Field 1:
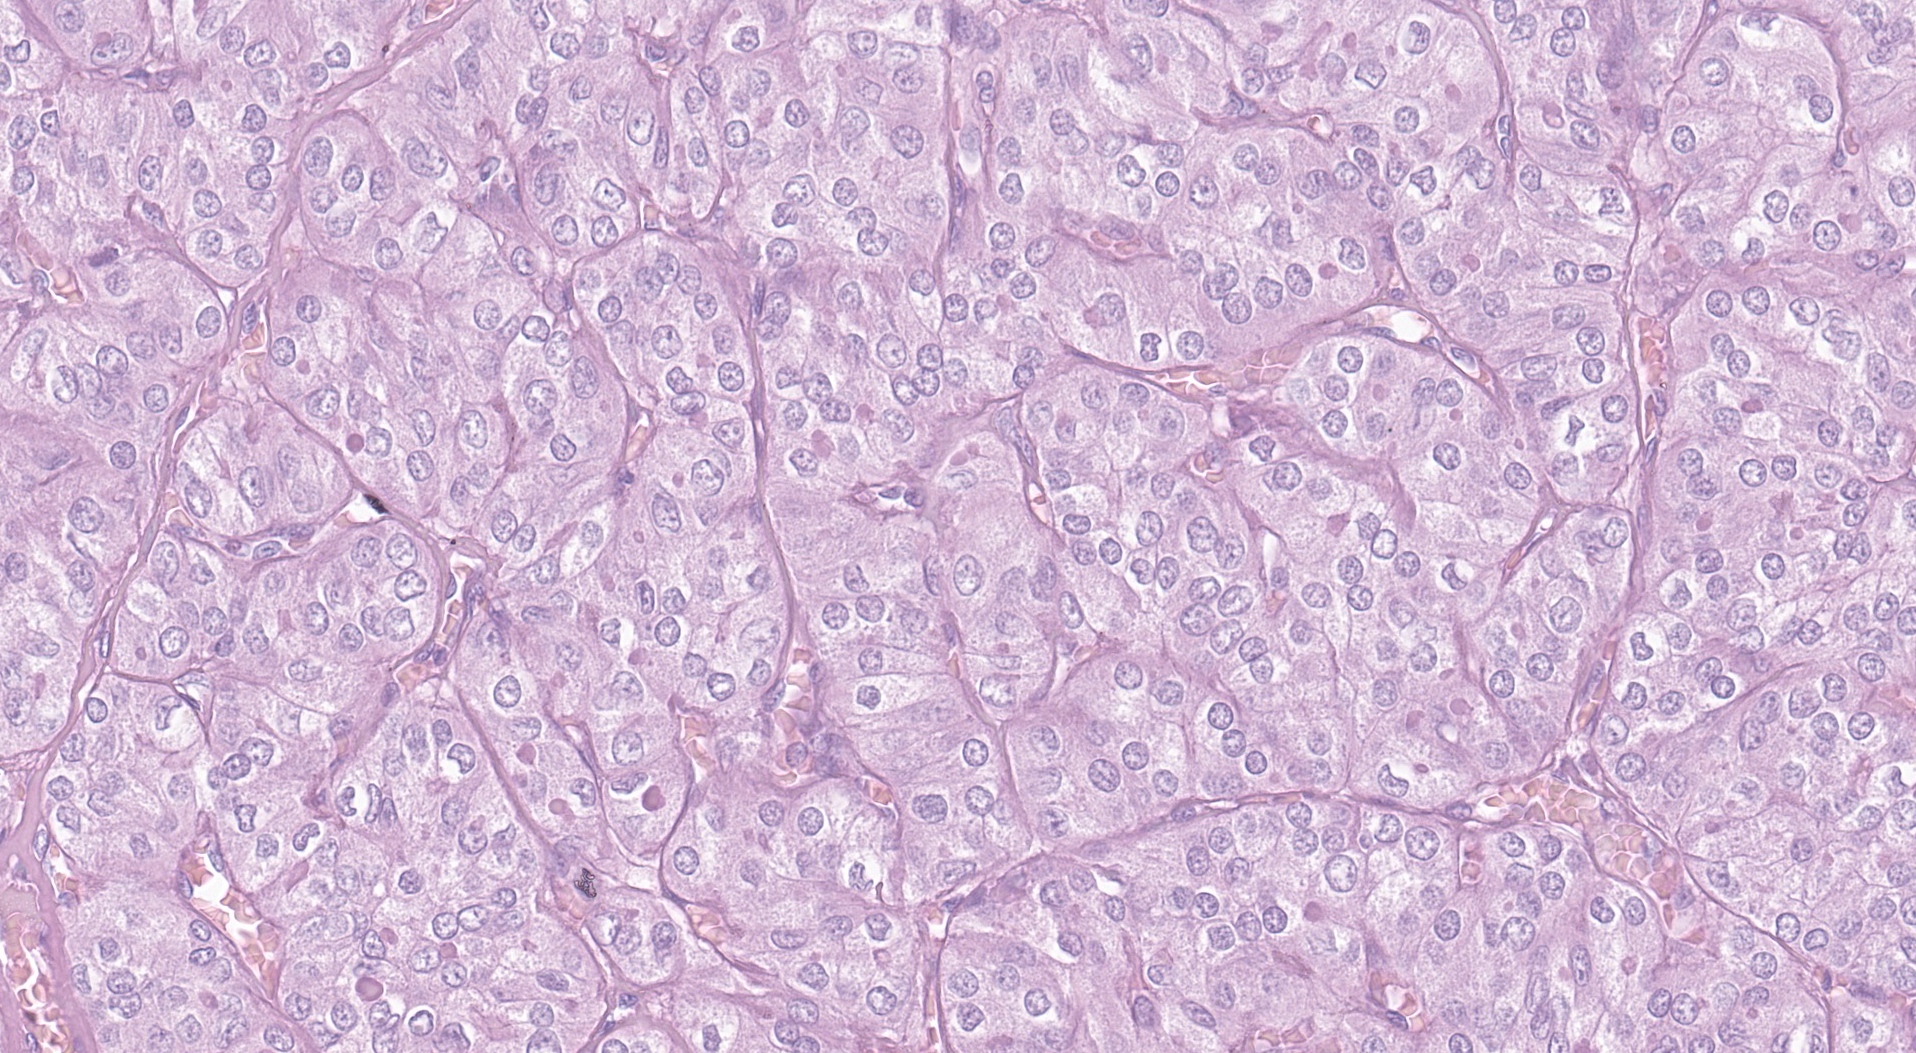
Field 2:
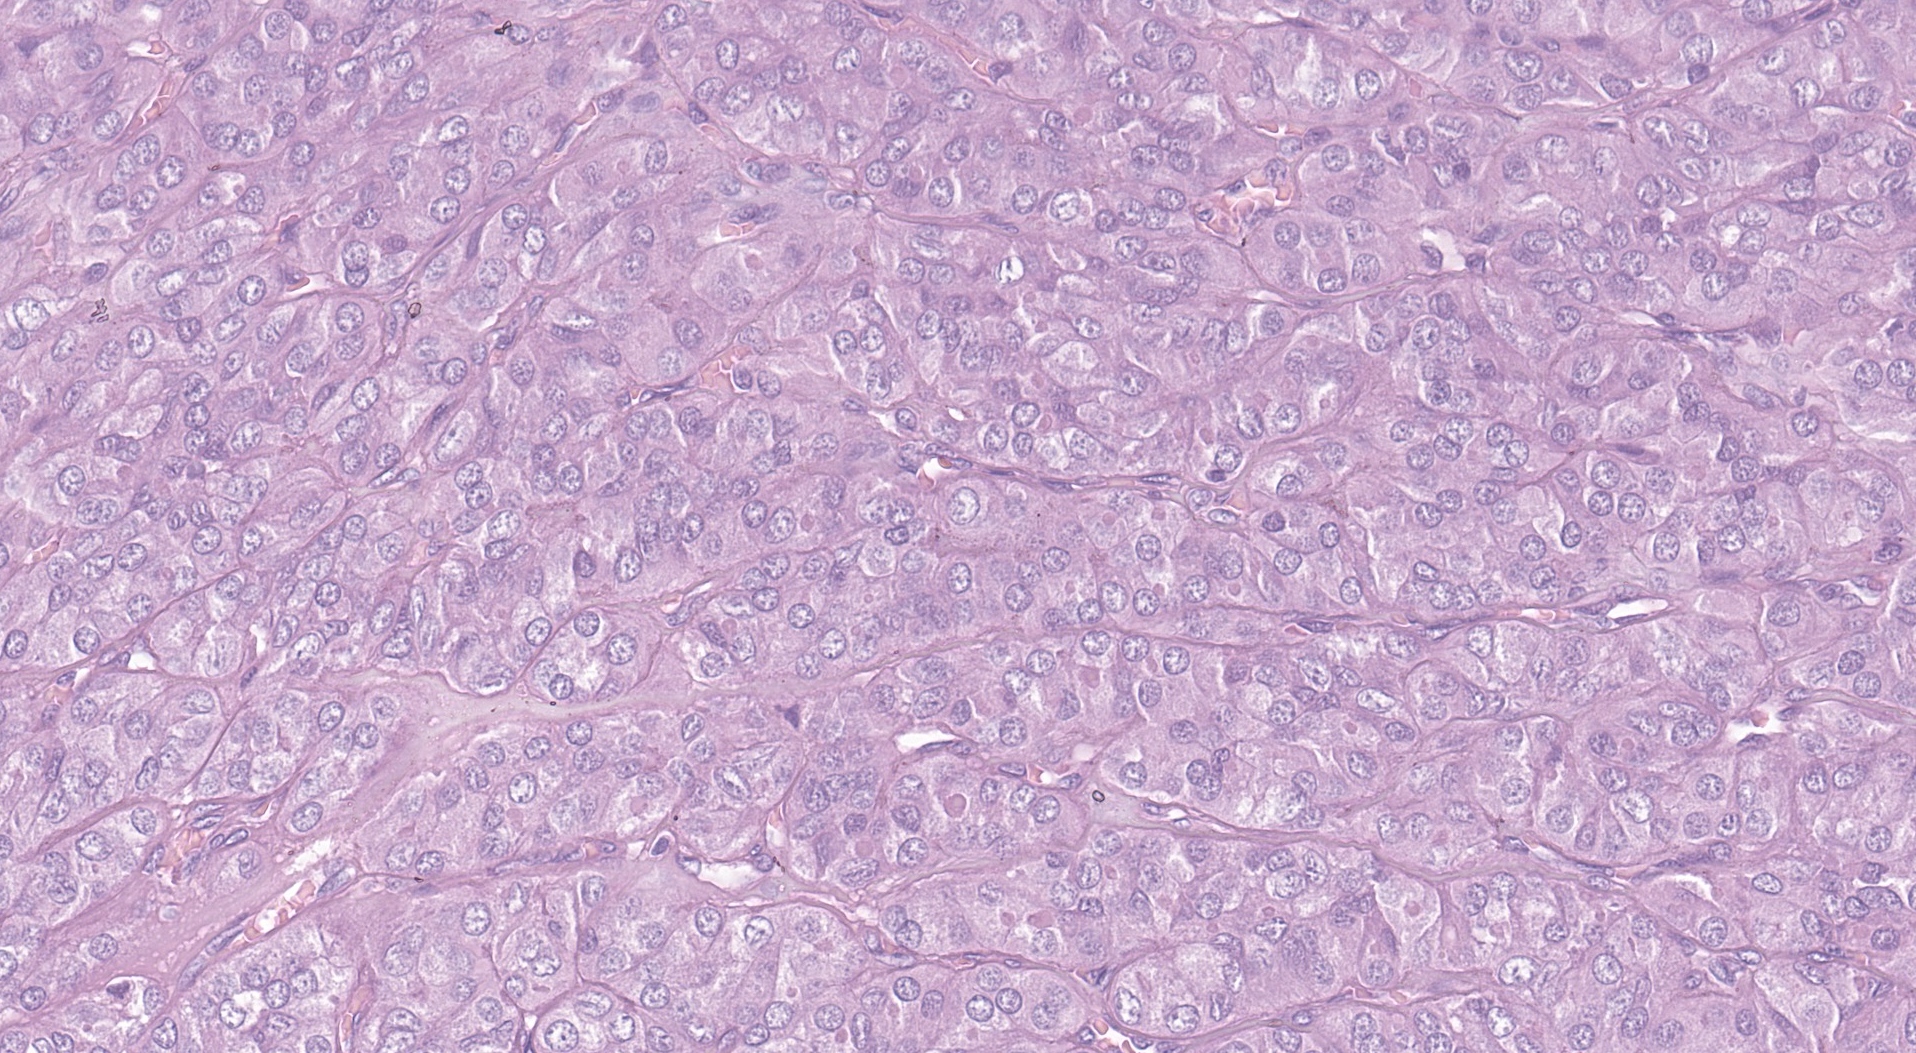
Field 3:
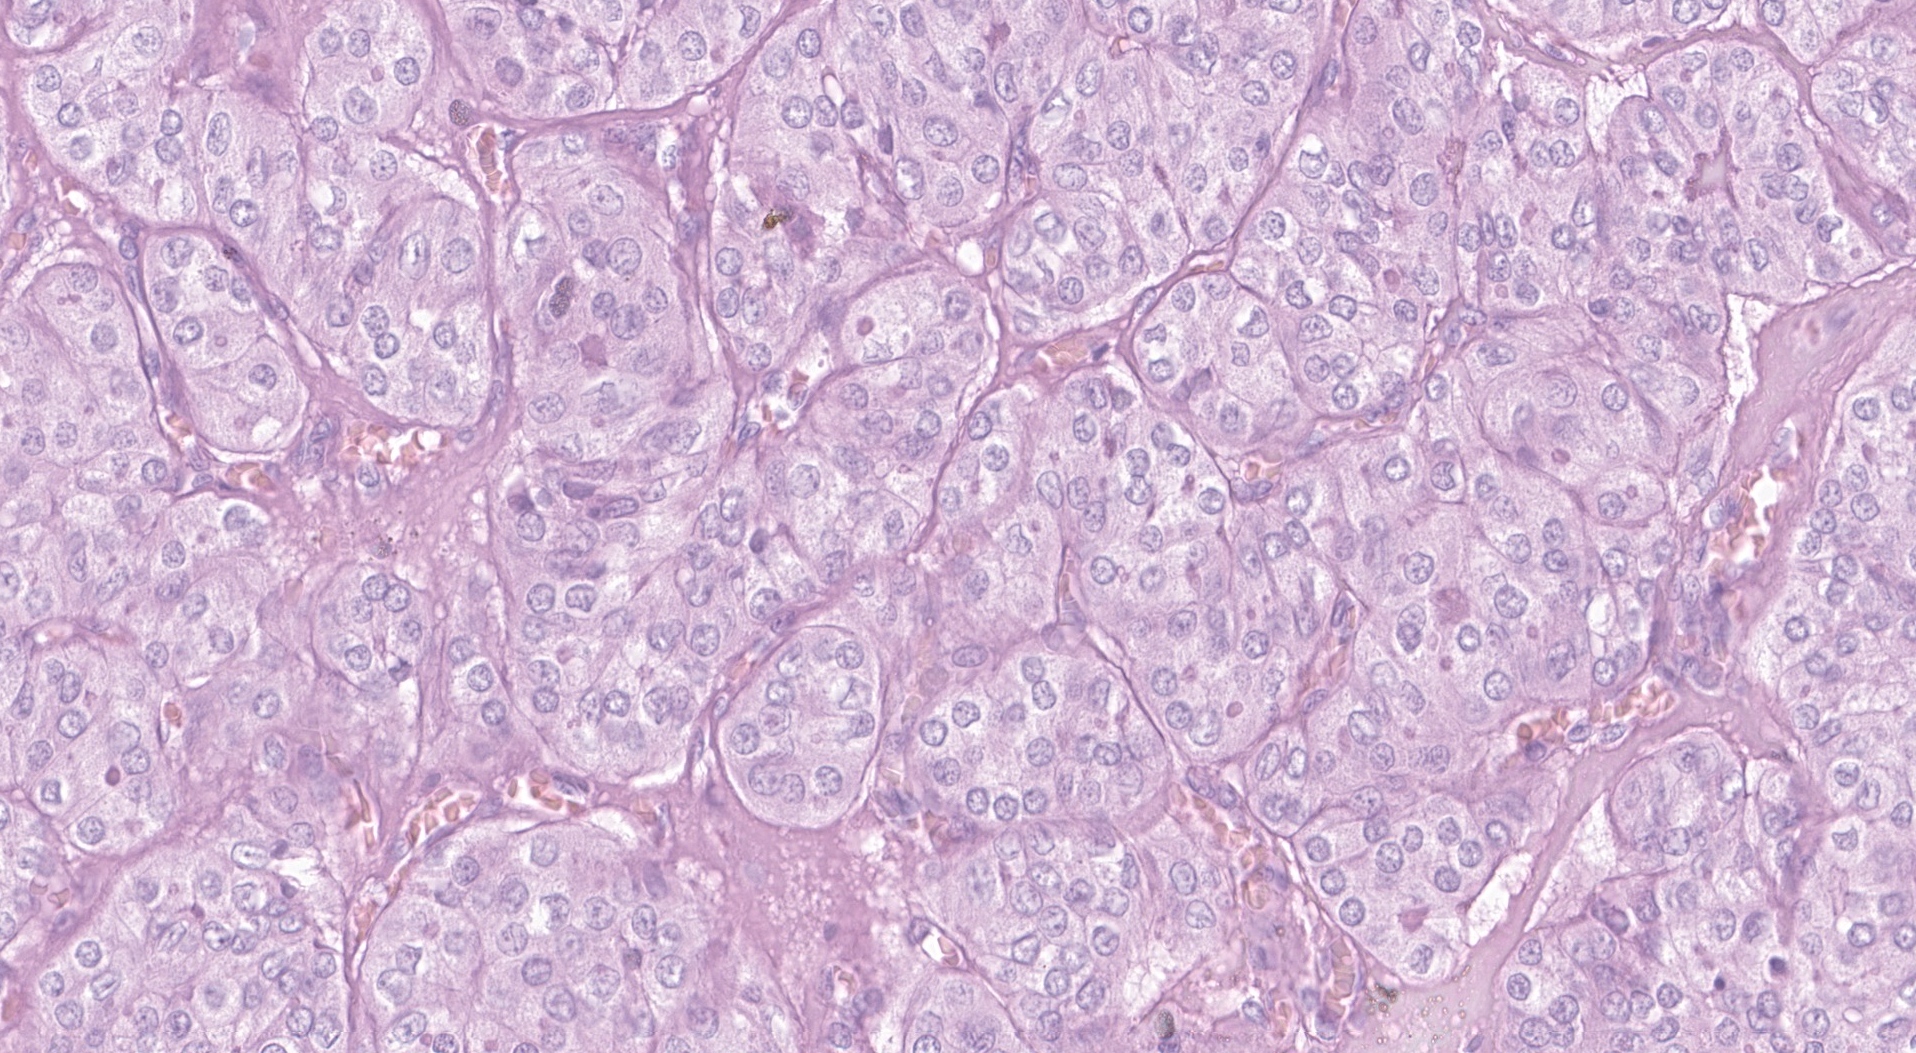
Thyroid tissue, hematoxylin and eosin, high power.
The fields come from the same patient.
Field 1: features of papillary thyroid carcinoma (PTC).
Field 2: features of papillary thyroid carcinoma (PTC).
Field 3: features of papillary thyroid carcinoma (PTC).